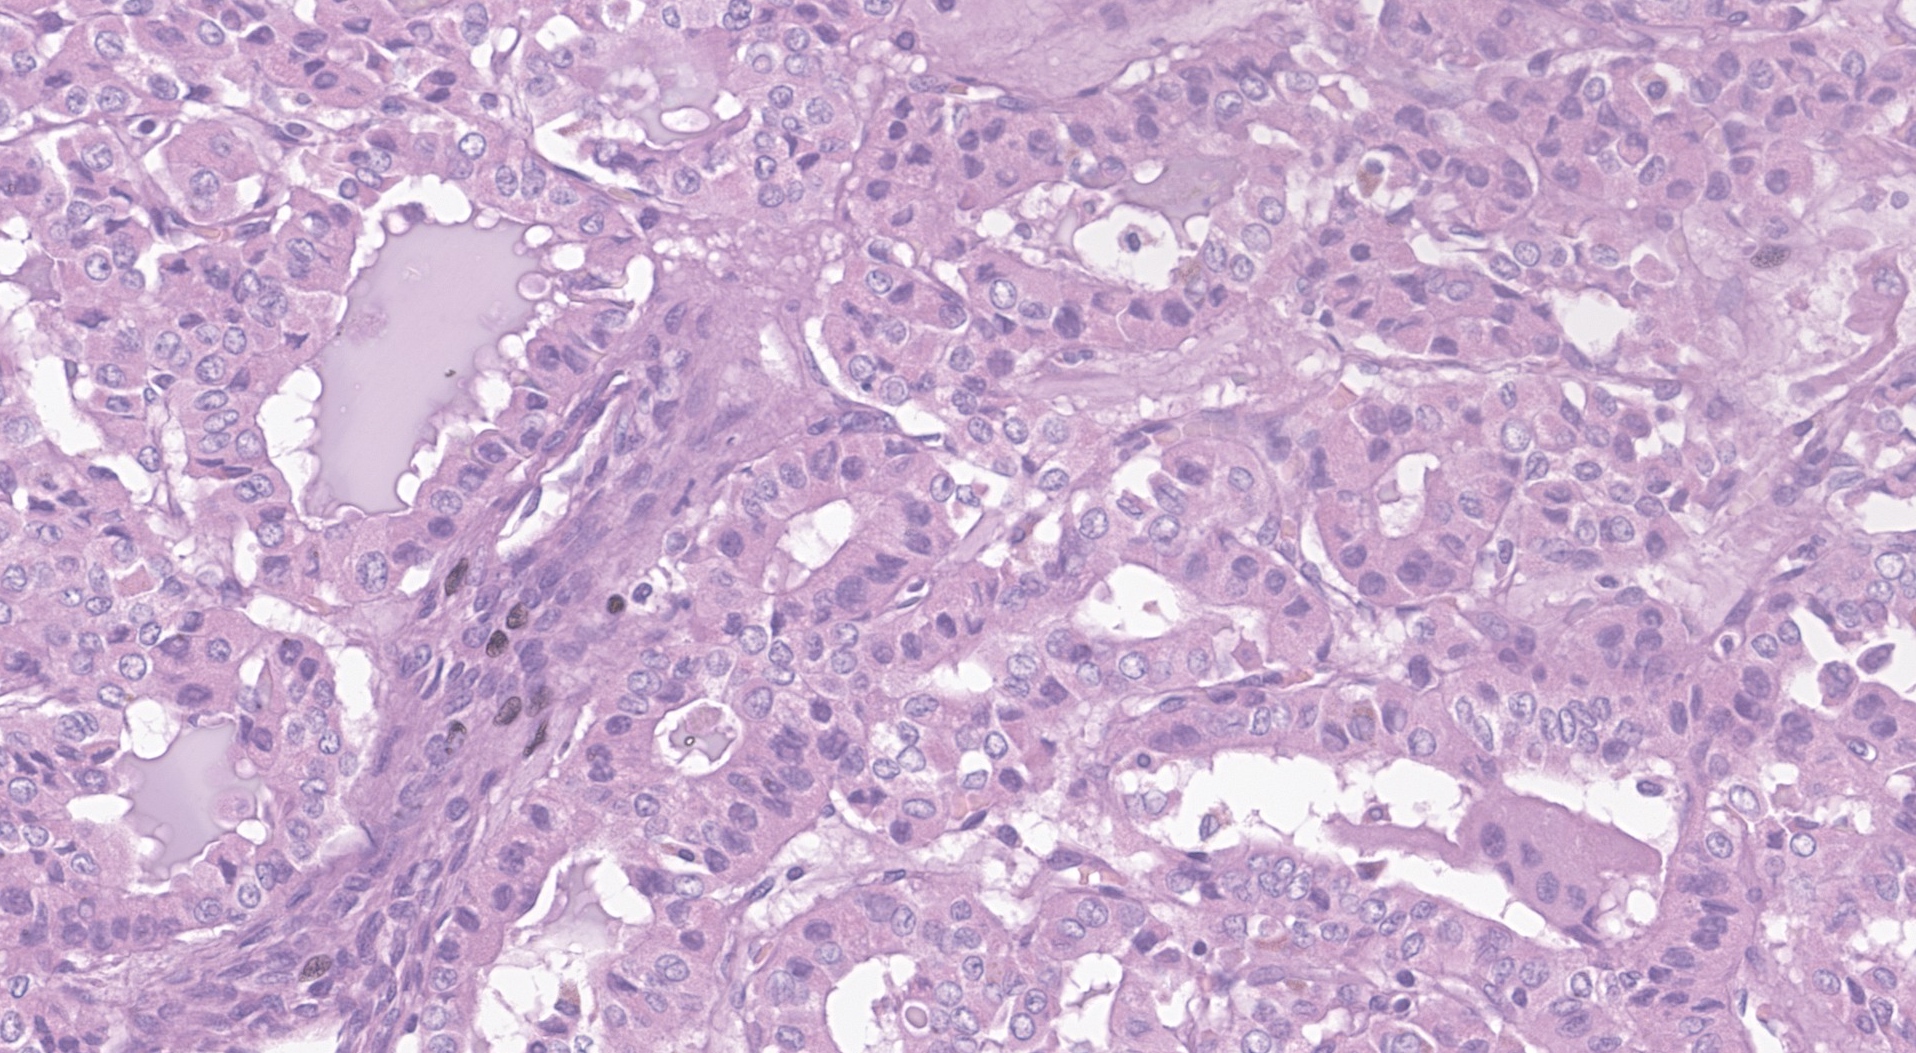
Histology of the thyroid, H&E, 40x.
Microscopy: features of papillary thyroid carcinoma.